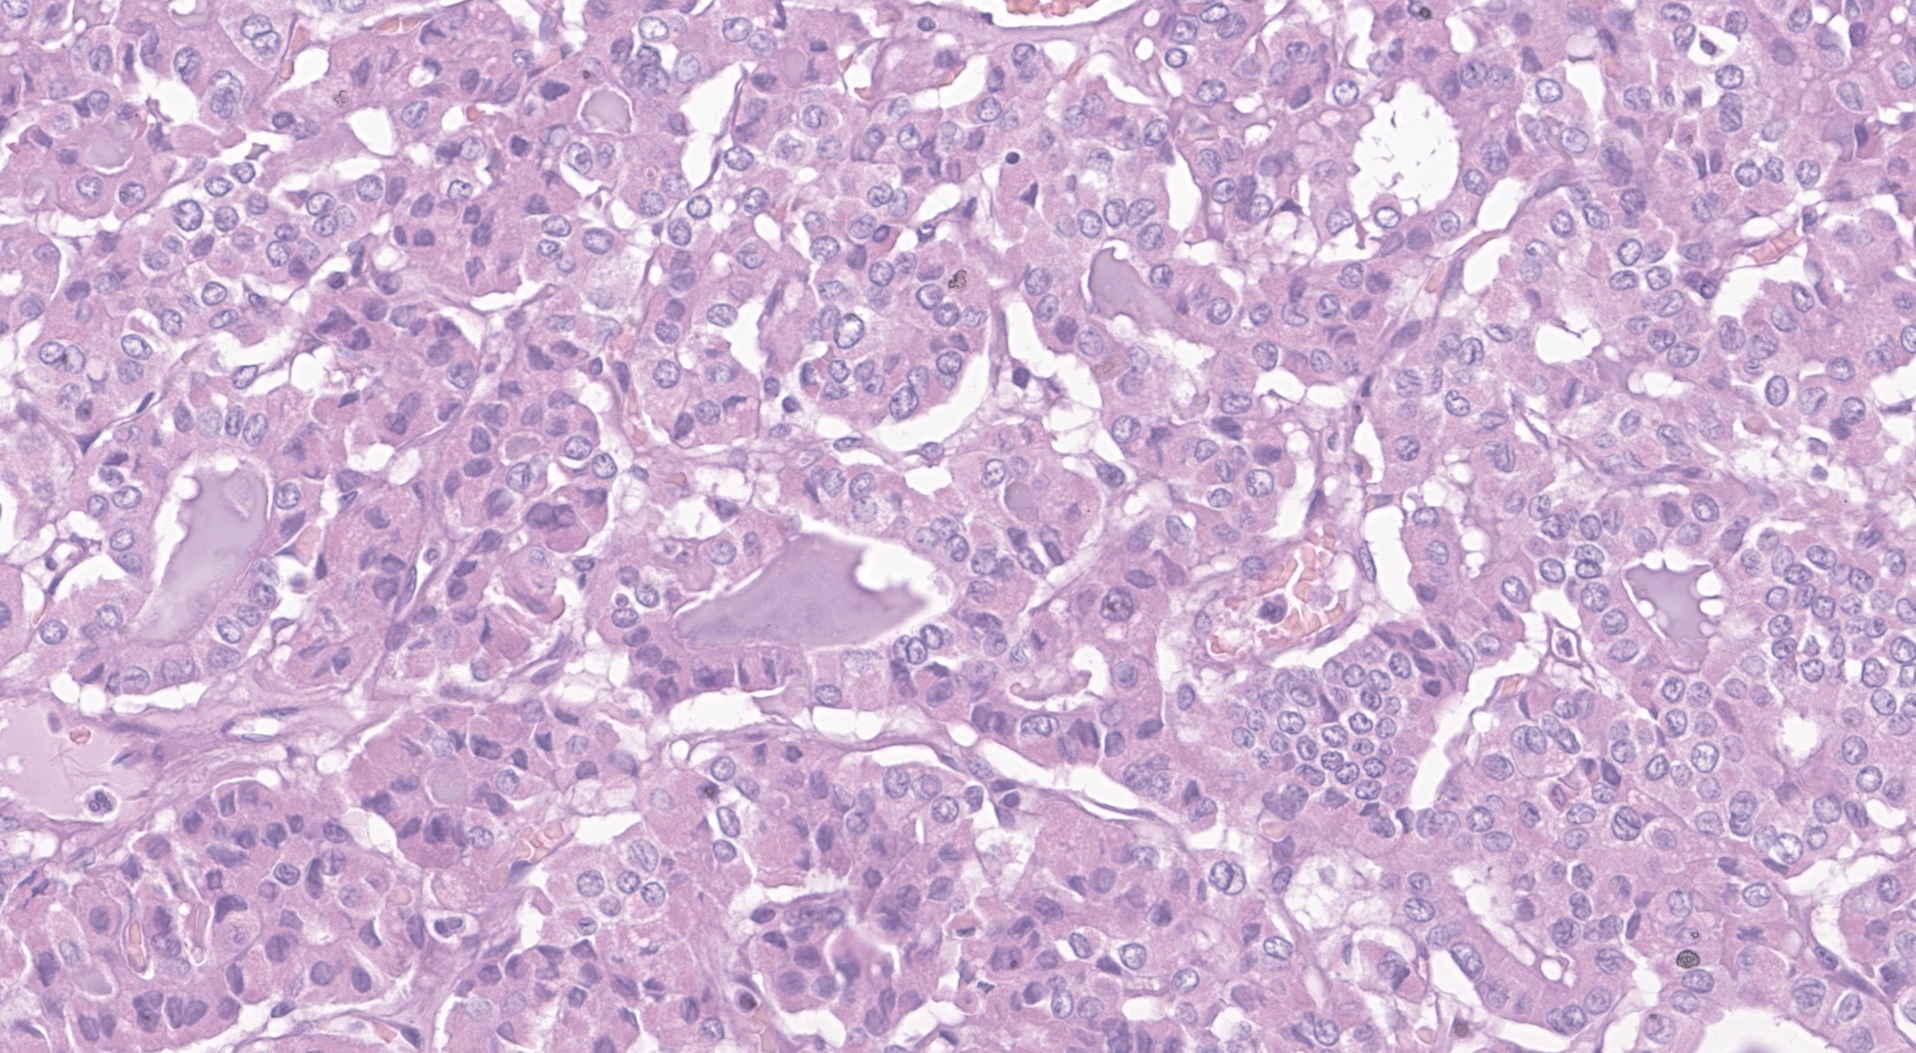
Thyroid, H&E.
The appearance is that of papillary thyroid carcinoma.